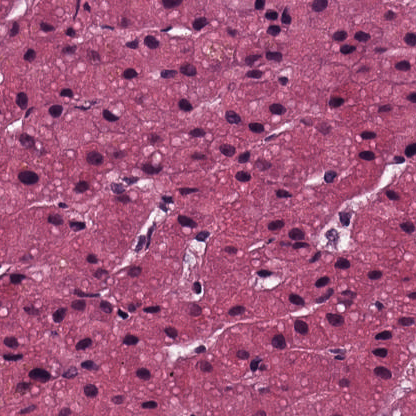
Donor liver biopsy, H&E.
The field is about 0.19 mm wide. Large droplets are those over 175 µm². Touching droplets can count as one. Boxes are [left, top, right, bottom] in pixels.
Fat droplets take up about 0.7% of the tissue in this field, only small droplets, about 30 in all.